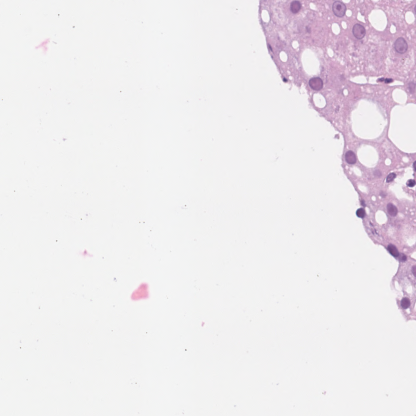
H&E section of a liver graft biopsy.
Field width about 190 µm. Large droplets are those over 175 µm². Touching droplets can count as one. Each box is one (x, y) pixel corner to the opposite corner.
Steatosis: about 17% of the tissue area
Pattern: a mix of large and small droplets
Droplets: 2 large fat droplets (about 10% of the tissue) and about 15 small fat droplets